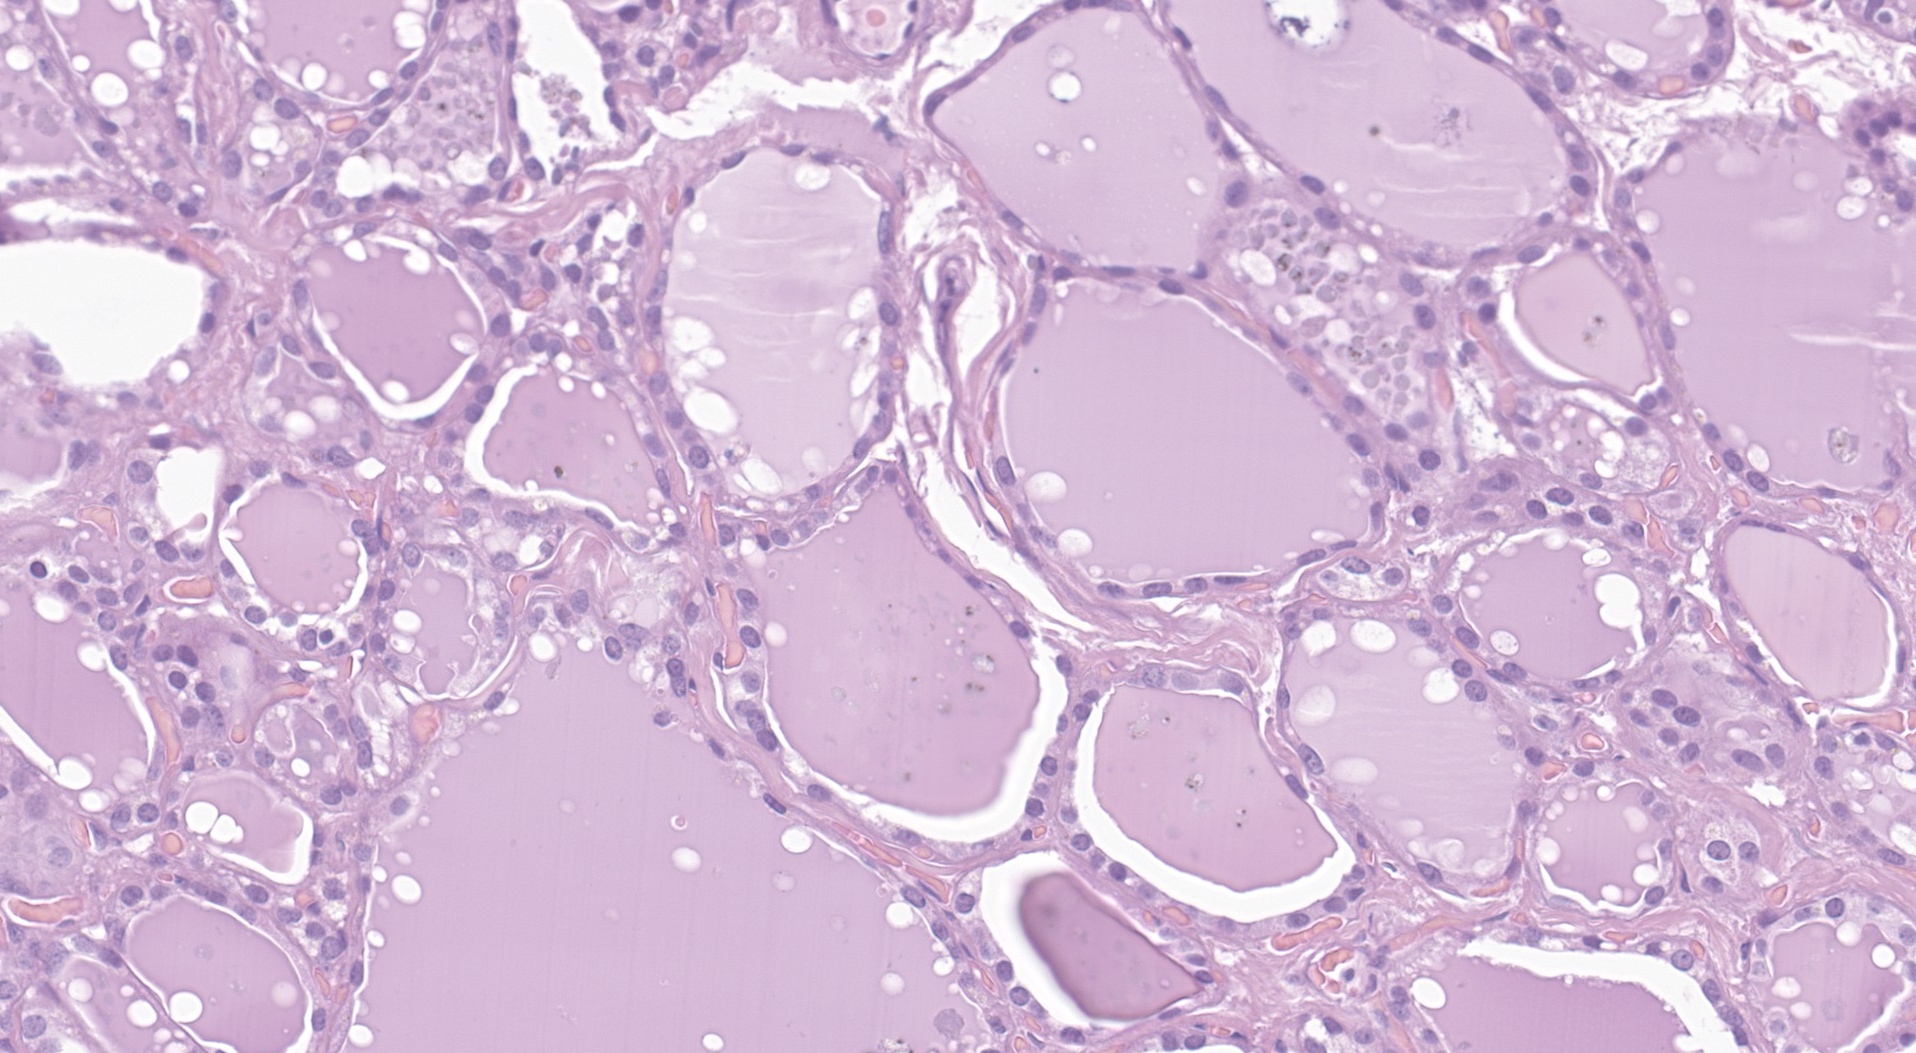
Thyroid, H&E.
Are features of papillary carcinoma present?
No. This thyroid tissue does not look like papillary carcinoma.